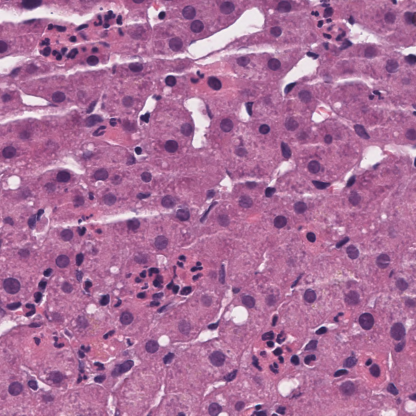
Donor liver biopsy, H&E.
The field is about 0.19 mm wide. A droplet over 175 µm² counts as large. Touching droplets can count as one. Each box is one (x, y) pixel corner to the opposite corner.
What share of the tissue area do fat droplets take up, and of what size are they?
Under 0.5%.
Only small droplets, 6 in all.